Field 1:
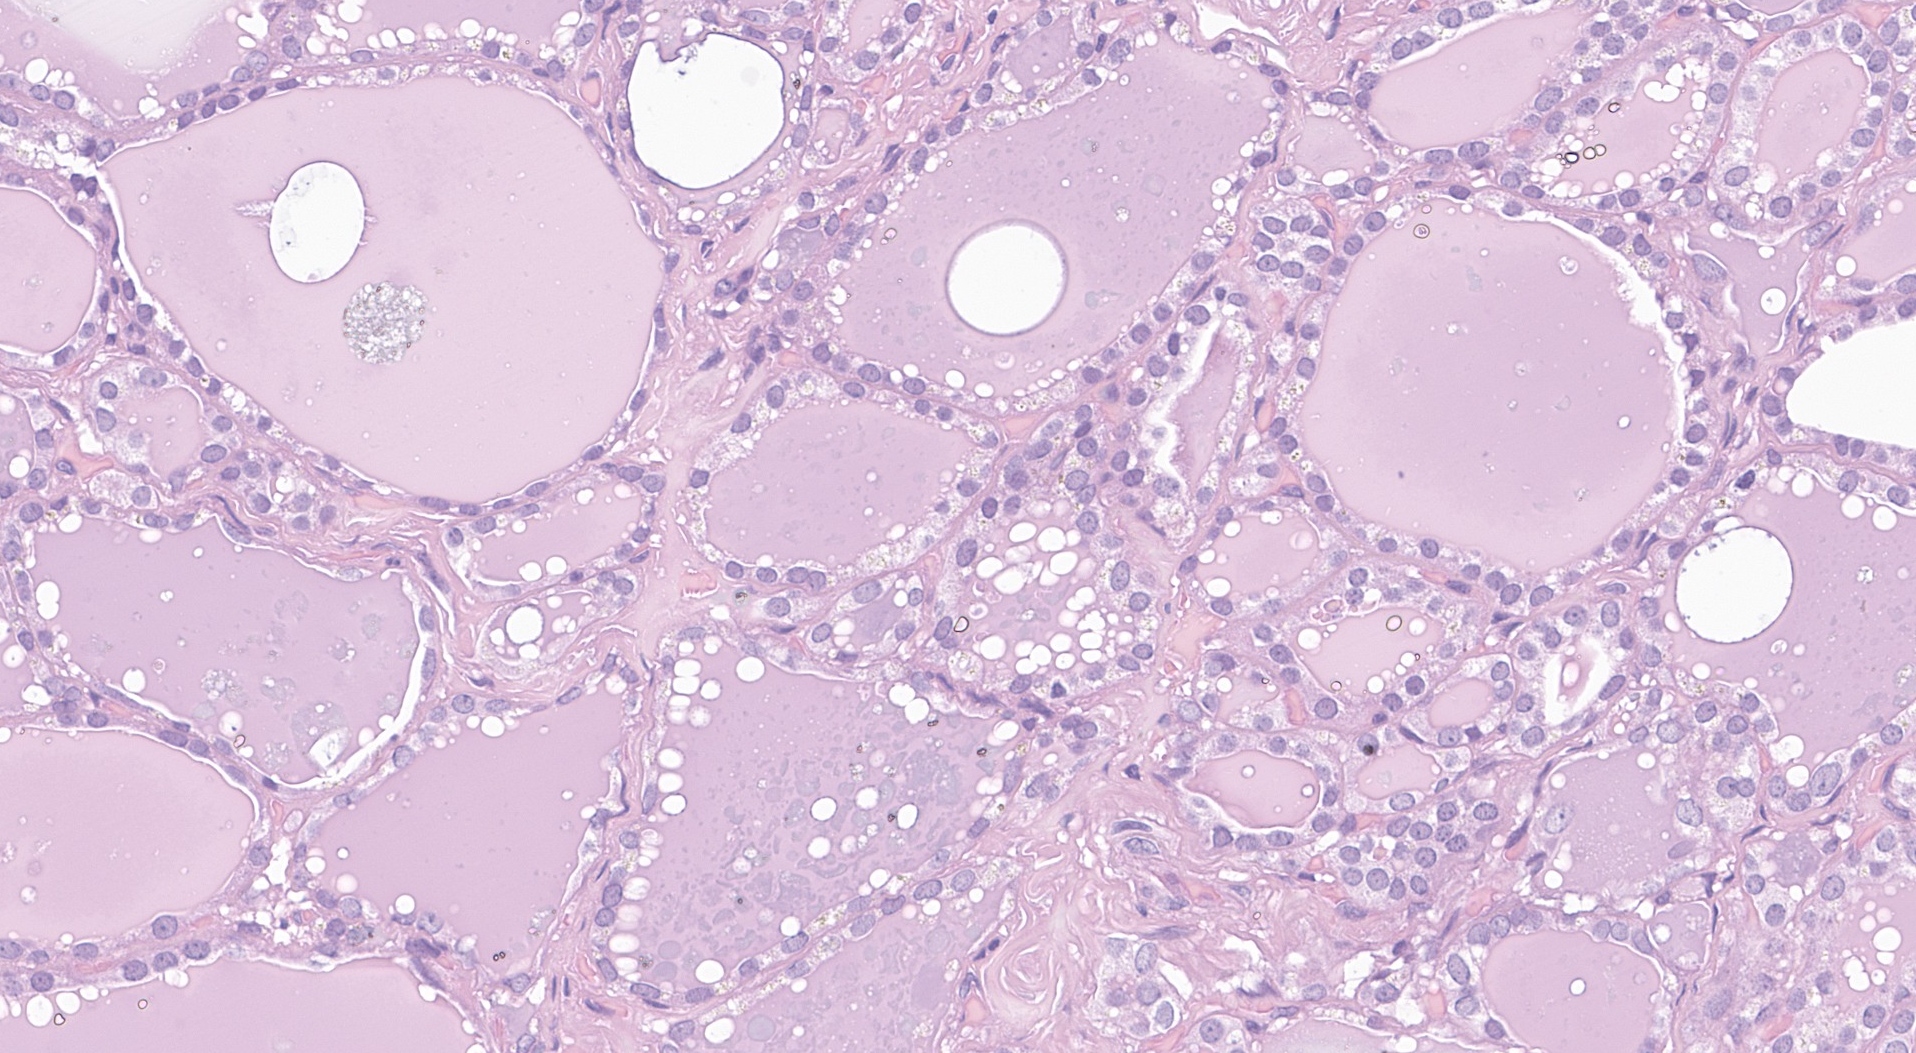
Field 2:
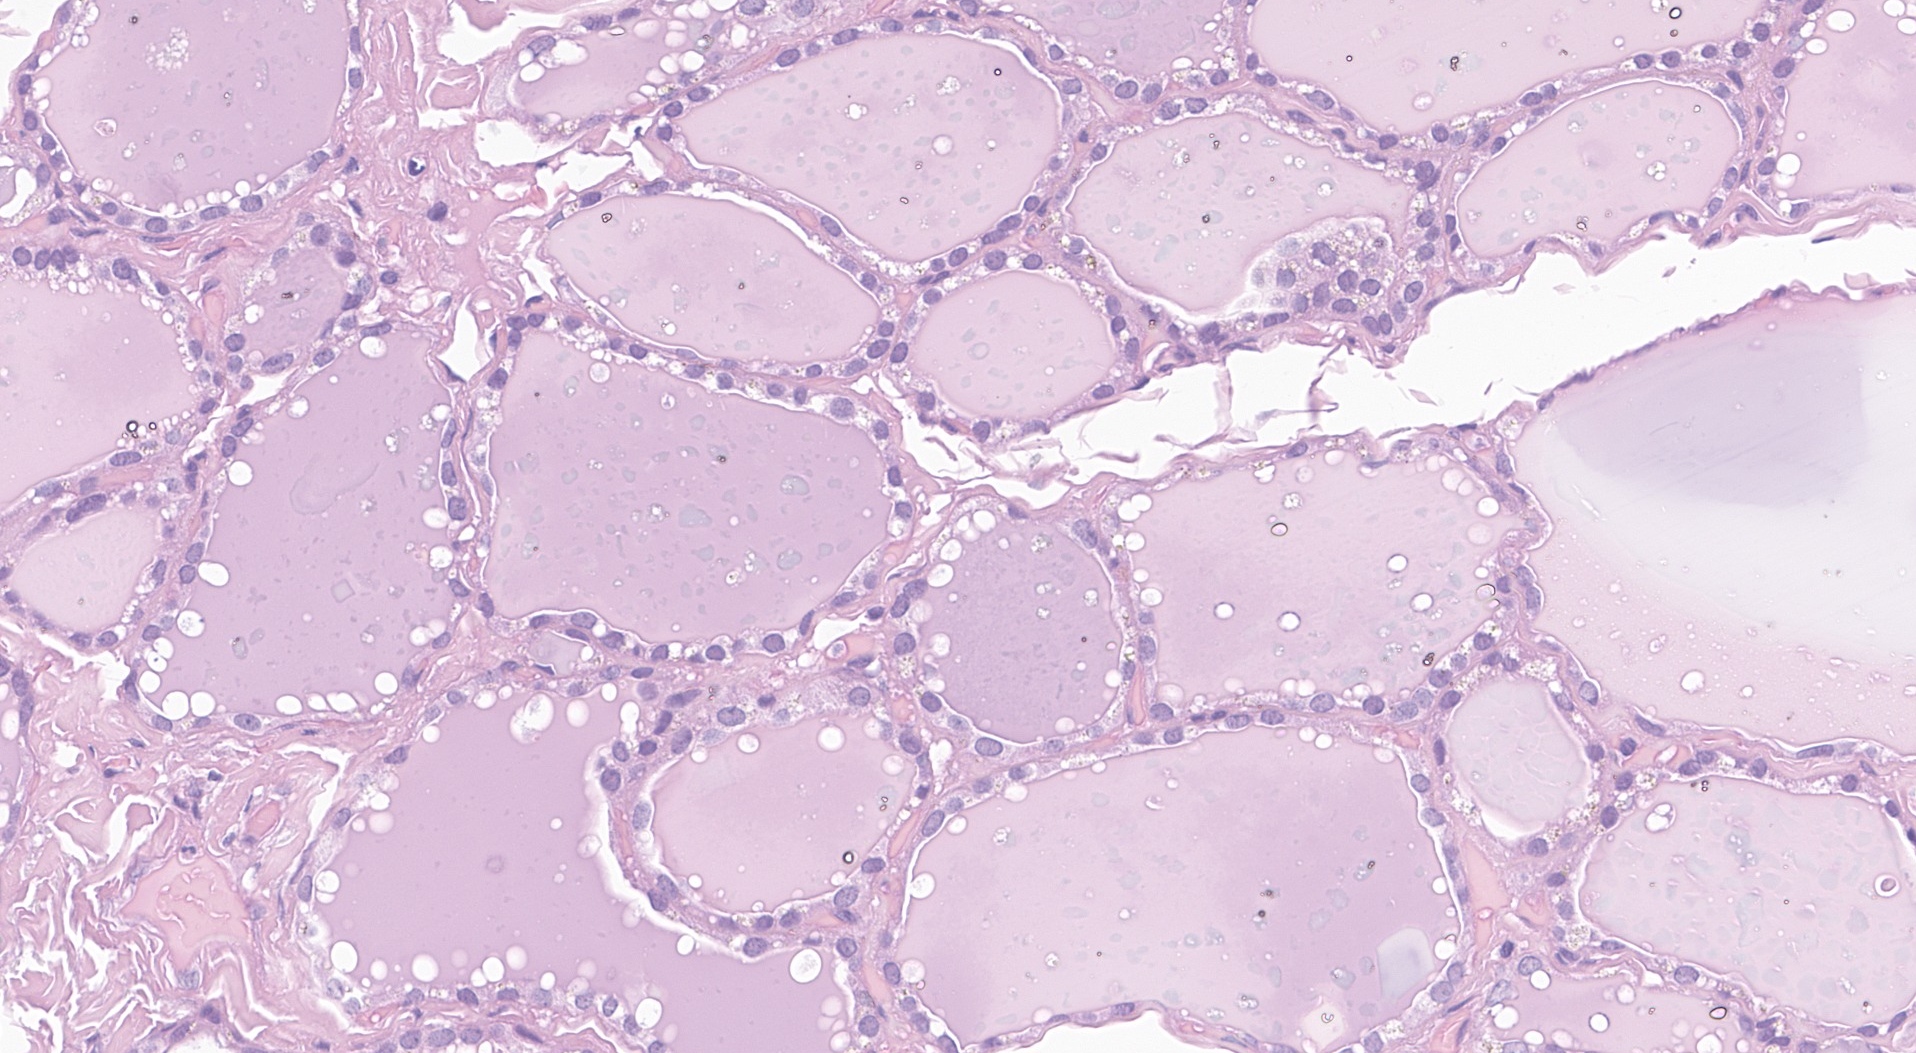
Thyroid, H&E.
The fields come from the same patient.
Field 1: no sign of papillary carcinoma.
Field 2: no sign of papillary carcinoma.